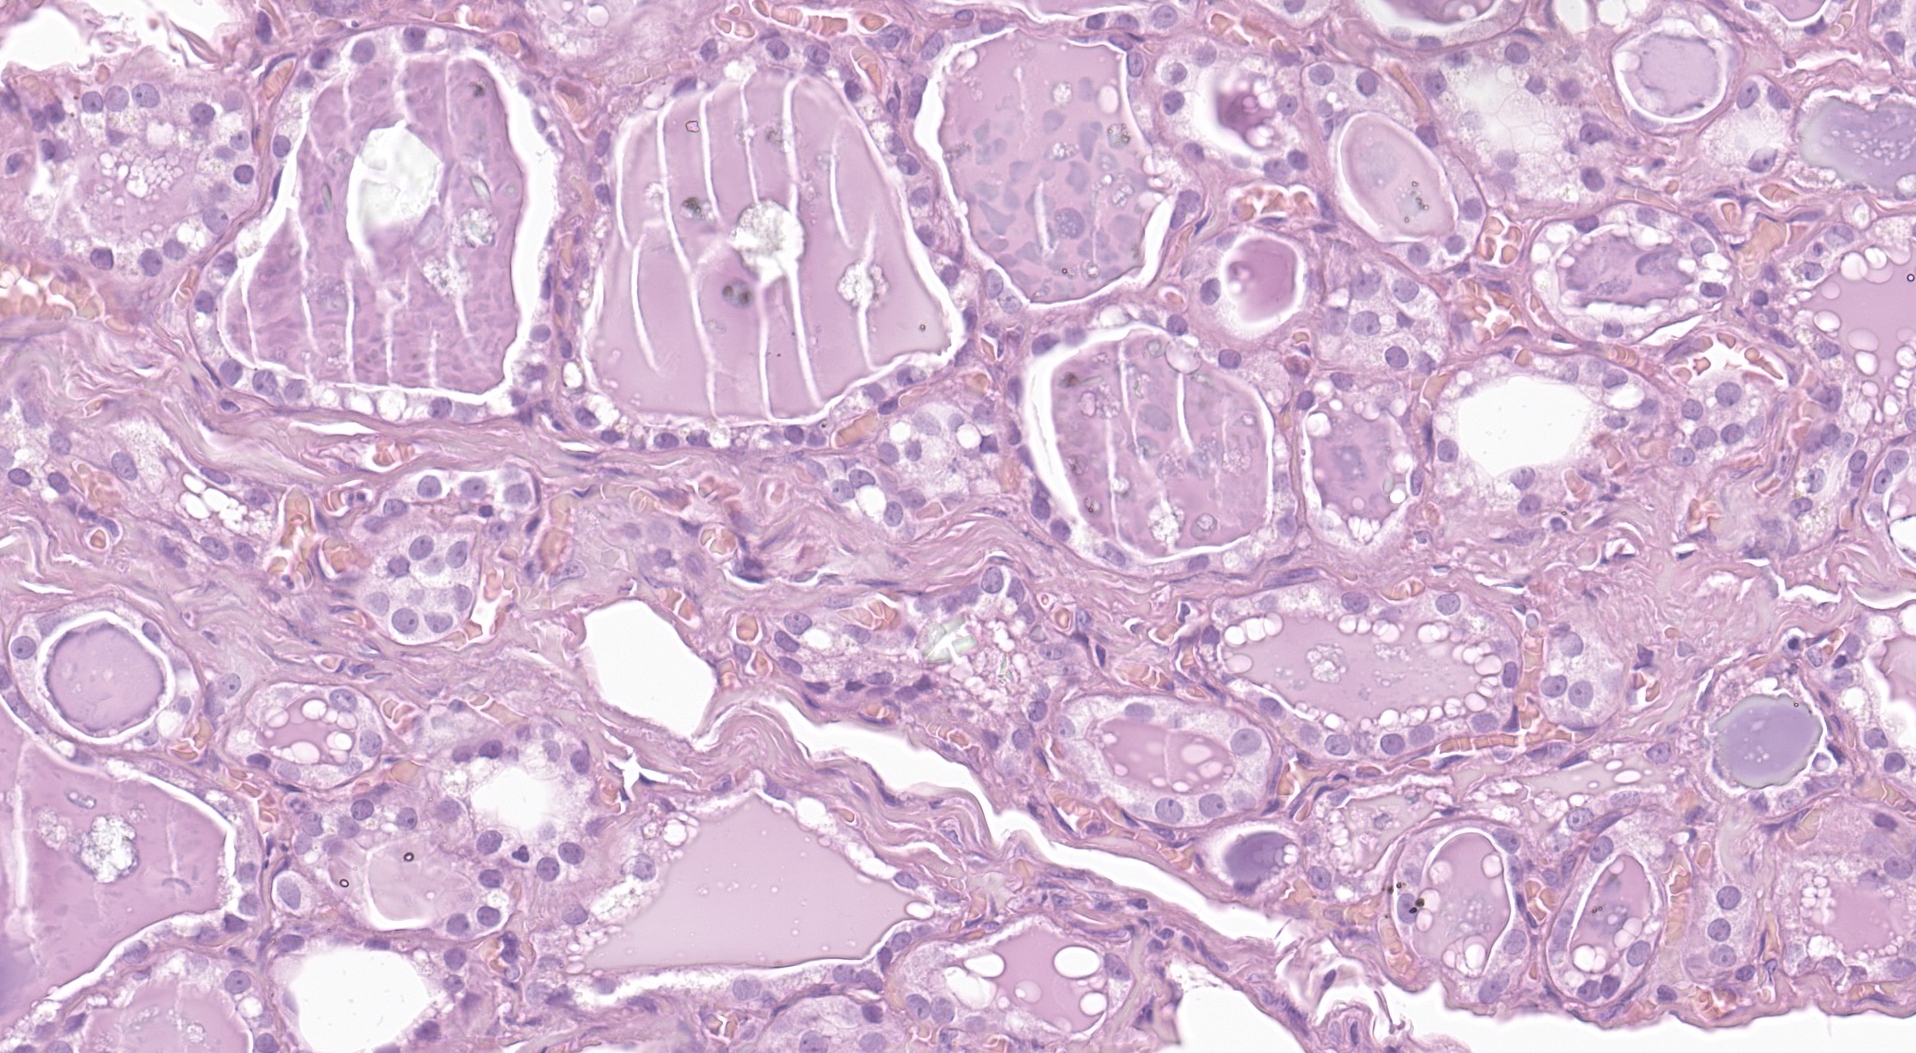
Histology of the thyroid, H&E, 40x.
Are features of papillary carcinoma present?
No. Features of papillary thyroid carcinoma are not seen.